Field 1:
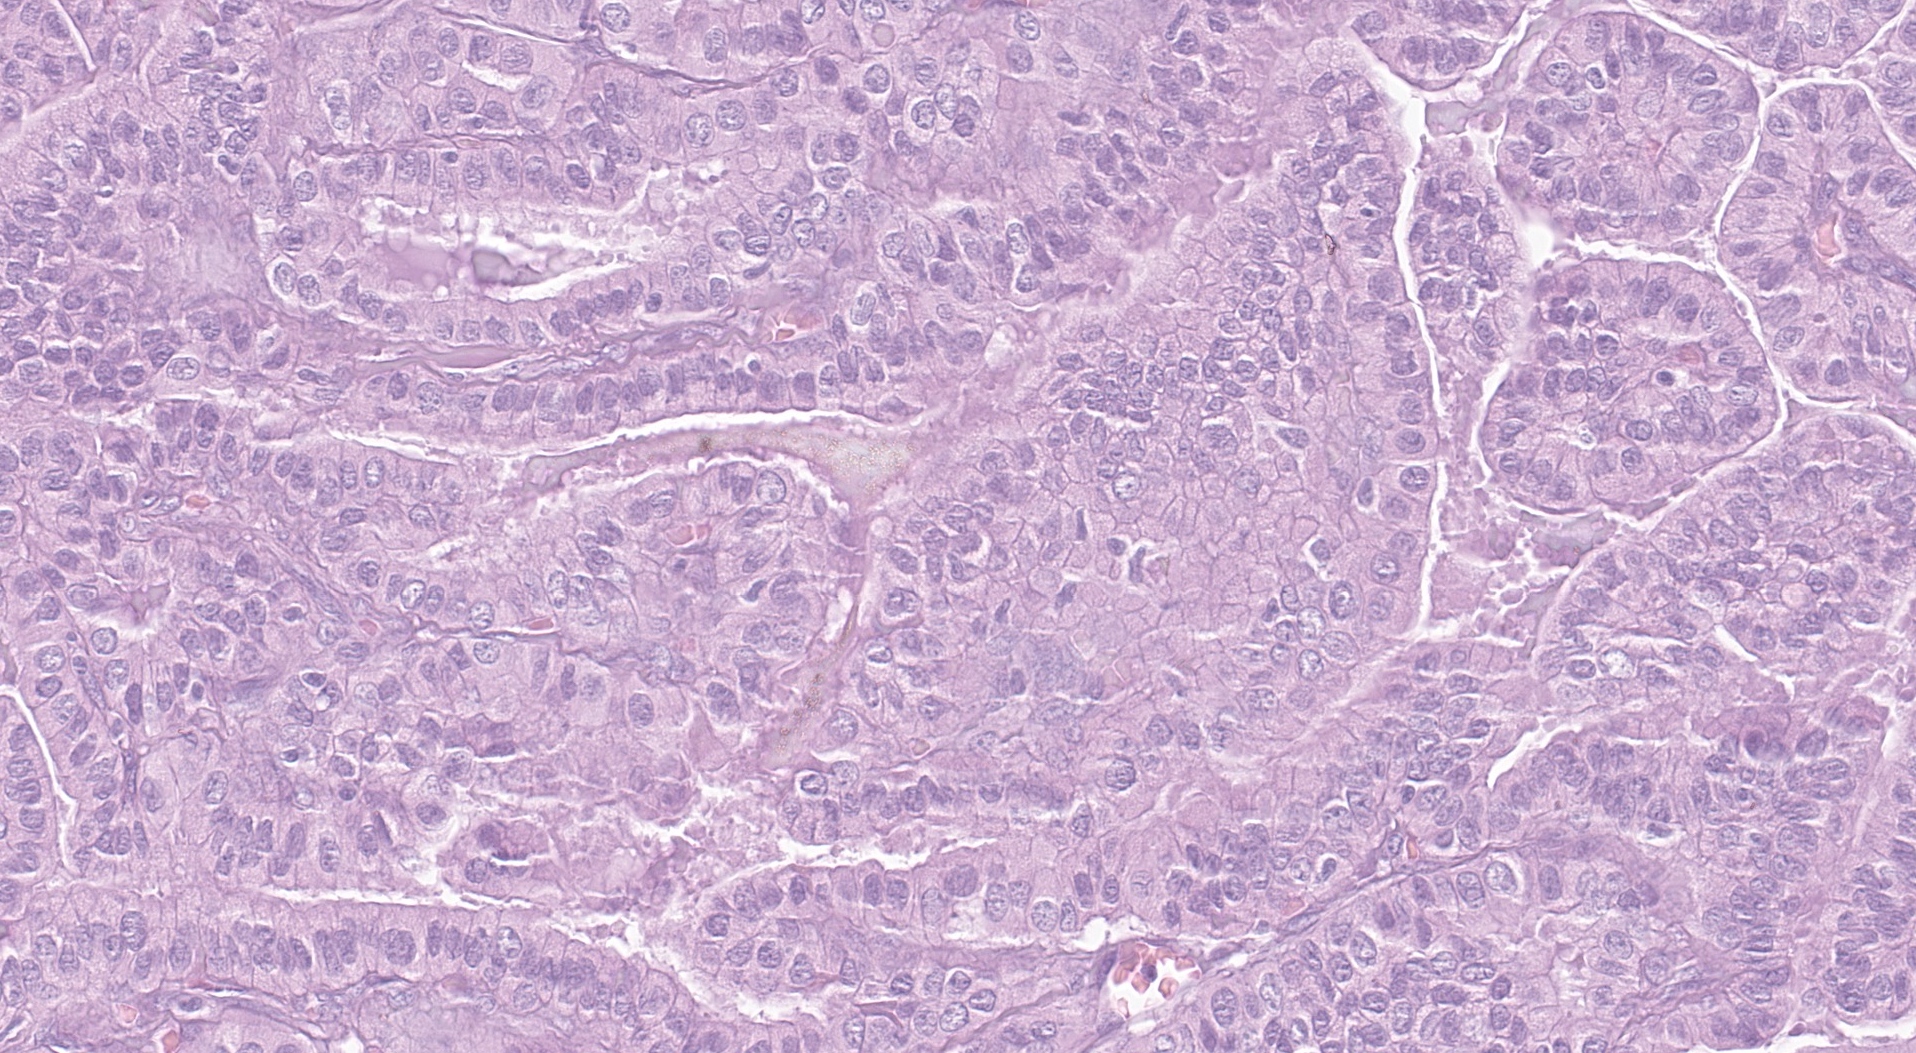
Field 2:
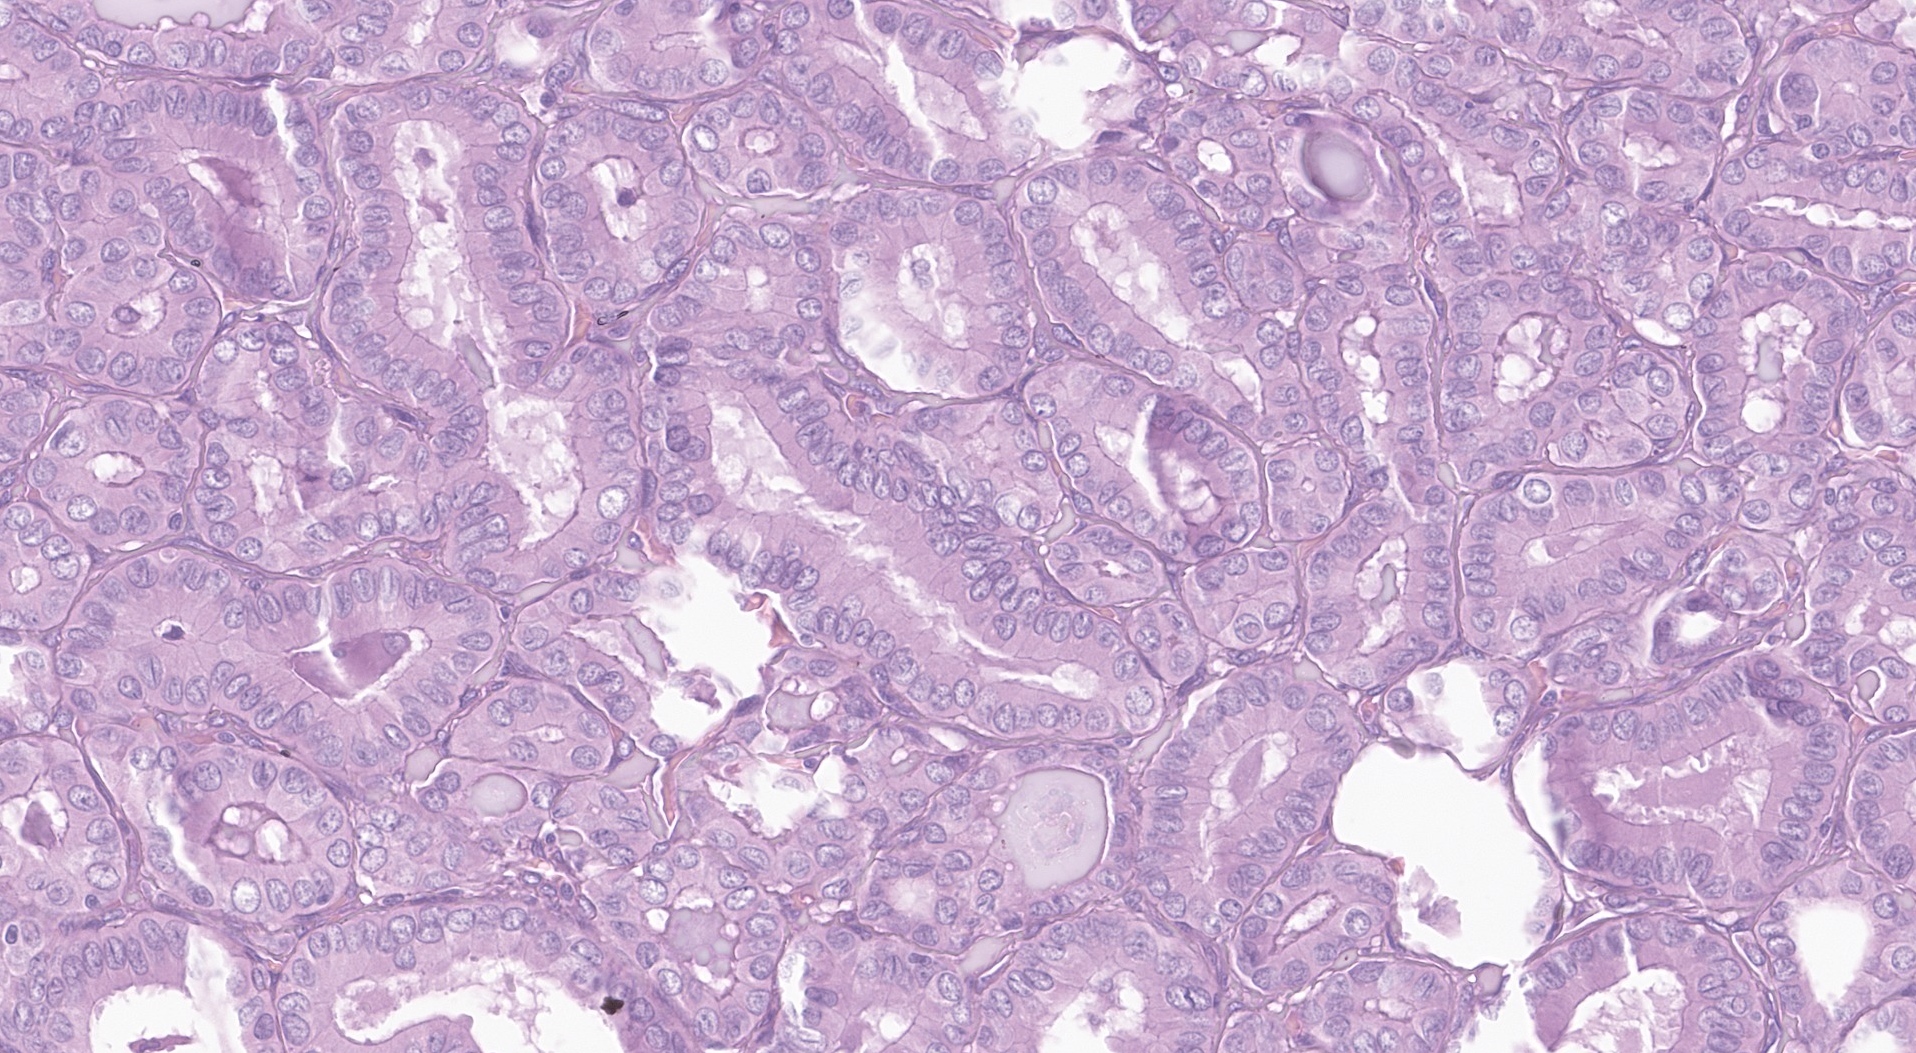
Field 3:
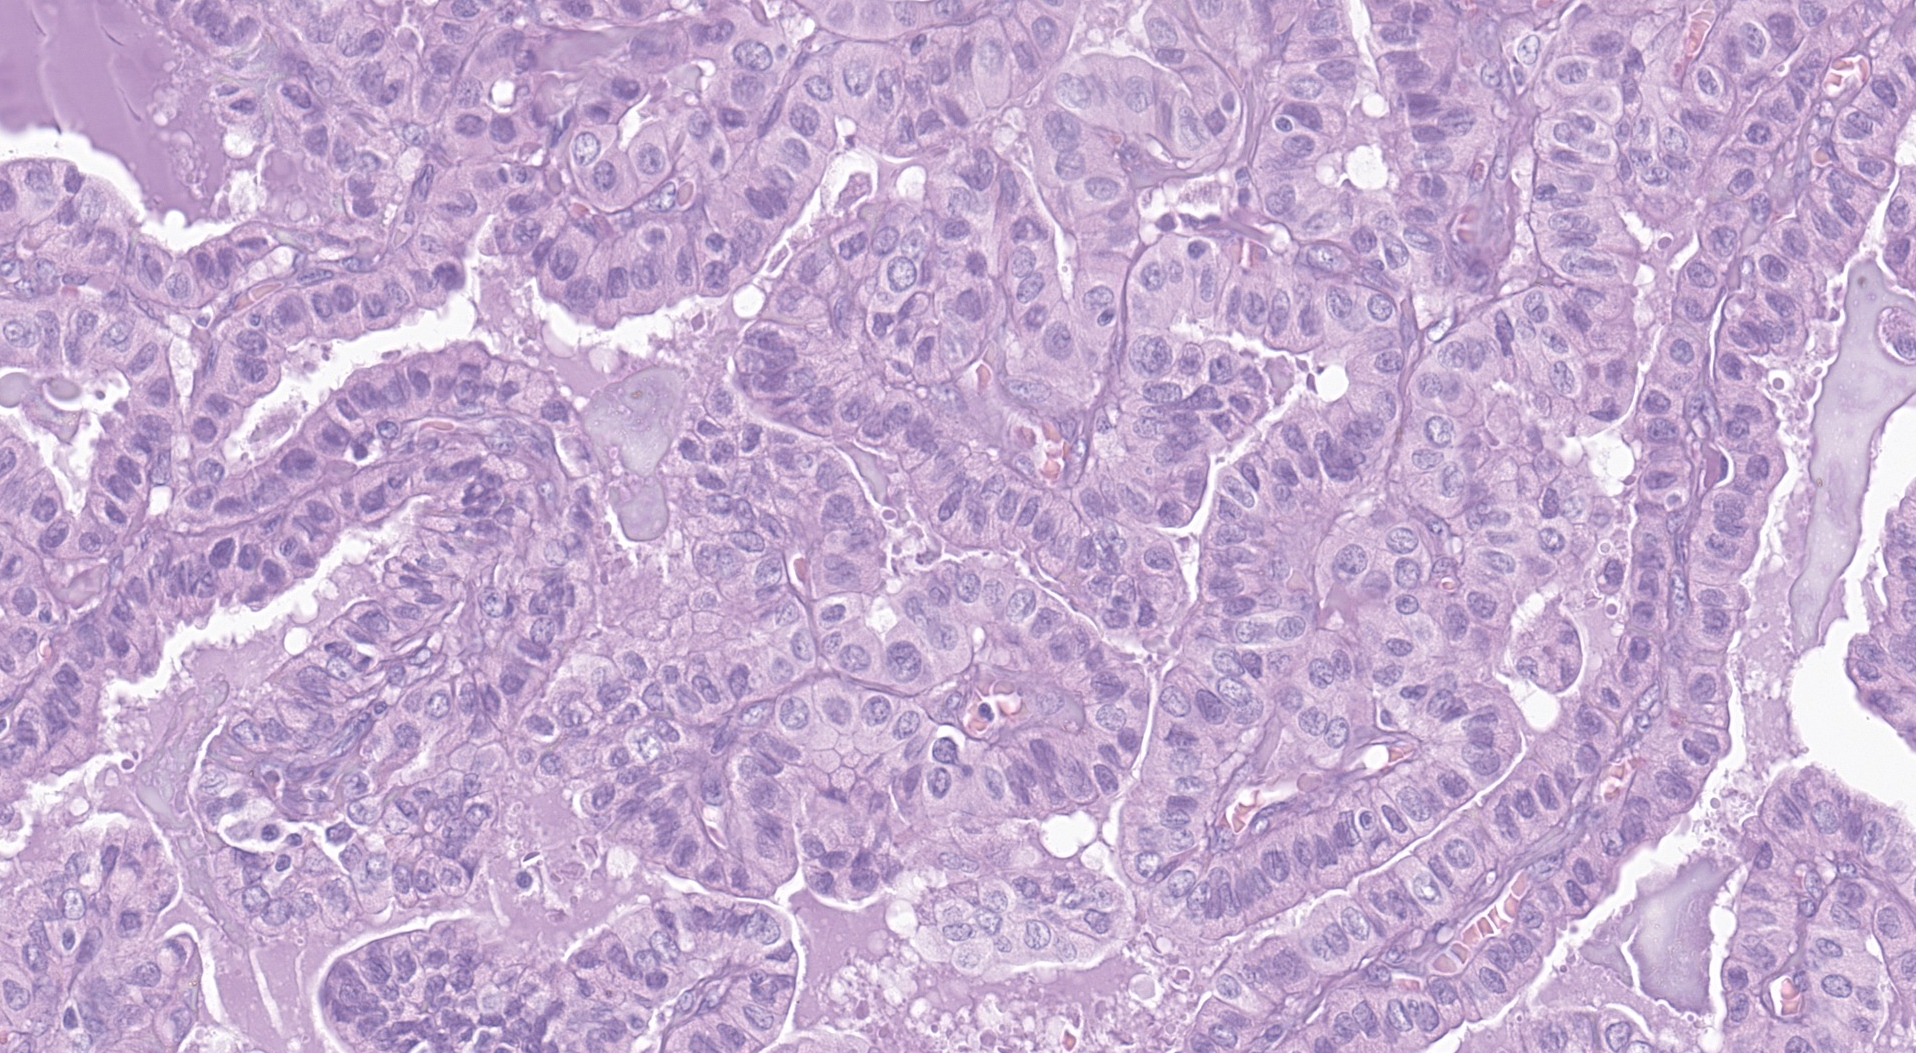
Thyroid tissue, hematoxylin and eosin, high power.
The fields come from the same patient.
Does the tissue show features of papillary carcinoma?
Yes. The appearance is that of papillary thyroid carcinoma.